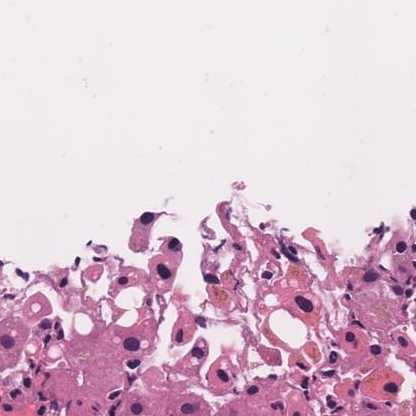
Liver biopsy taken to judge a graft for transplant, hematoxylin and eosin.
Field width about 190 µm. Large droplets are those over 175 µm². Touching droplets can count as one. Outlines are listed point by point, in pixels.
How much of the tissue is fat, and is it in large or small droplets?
About 3%.
A mix of large and small droplets: 1 large fat droplet (about 1.4% of the tissue) and 12 small fat droplets.